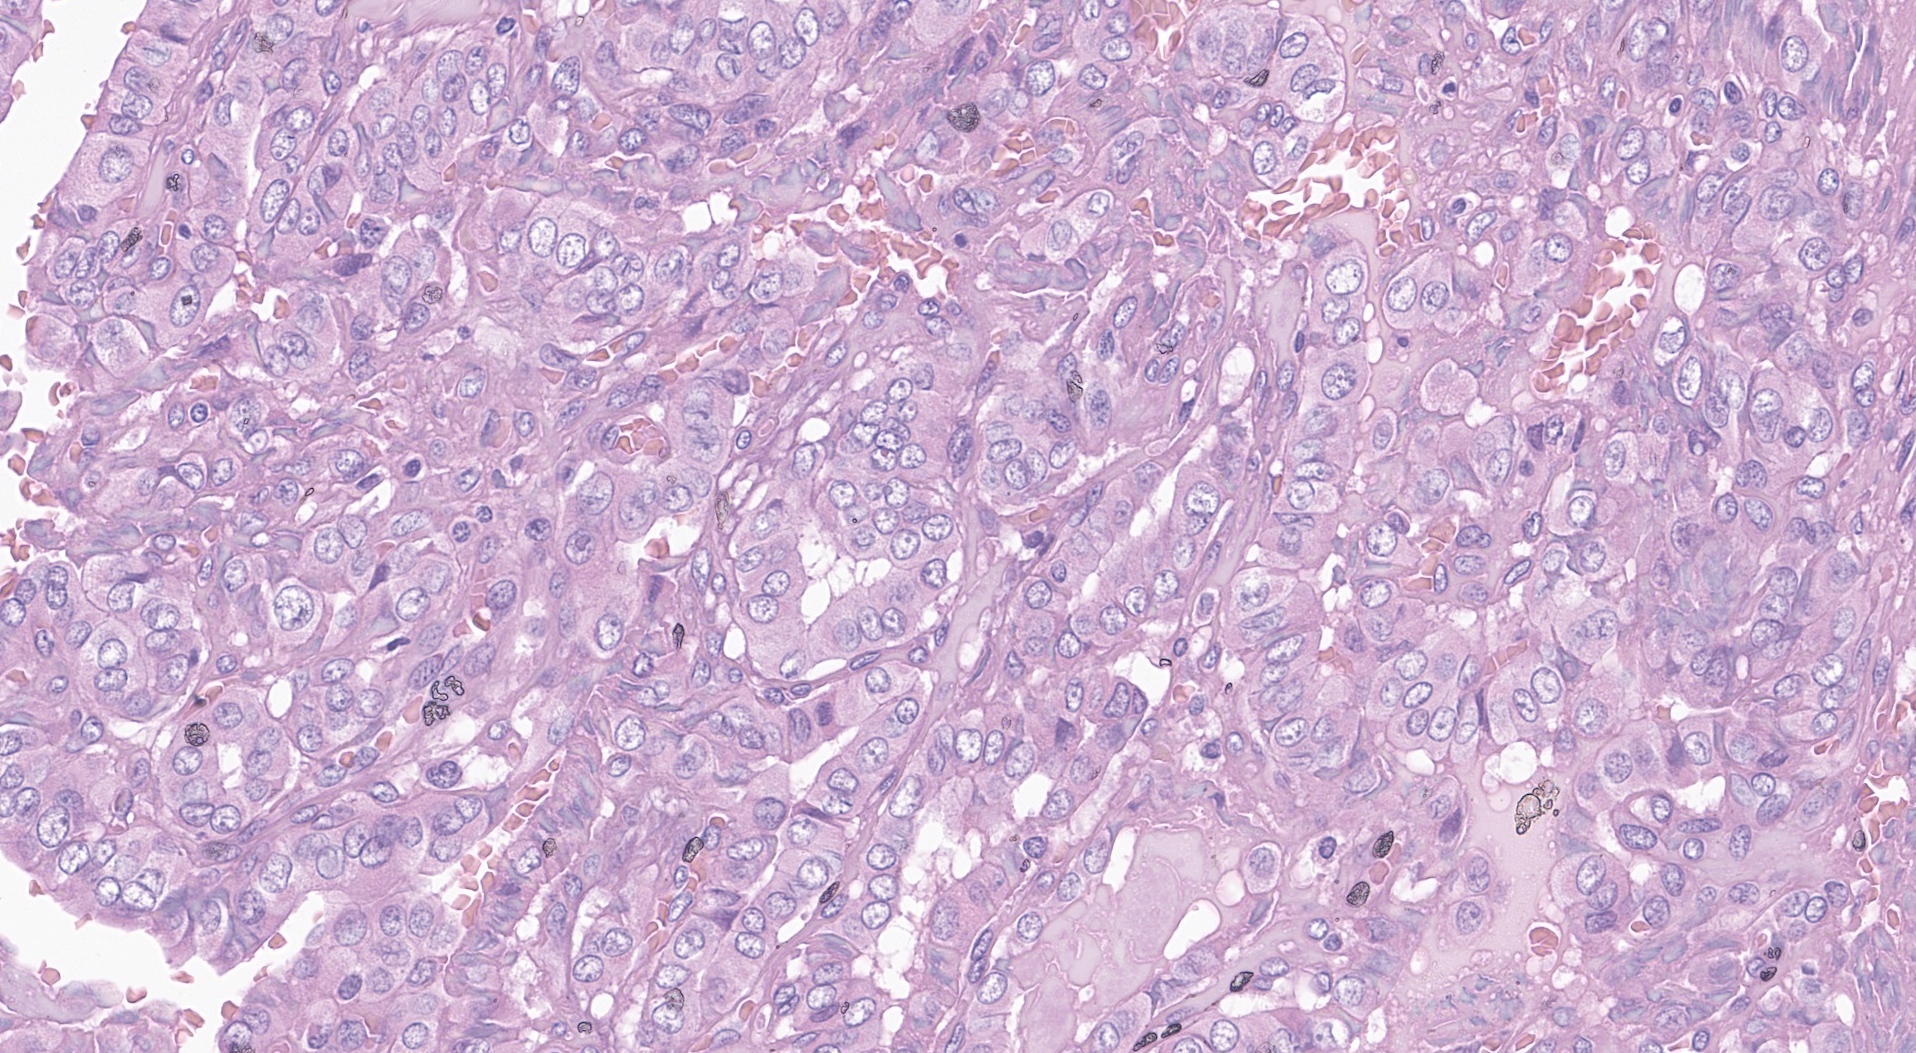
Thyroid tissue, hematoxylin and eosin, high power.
Impression: features of papillary thyroid carcinoma (PTC).